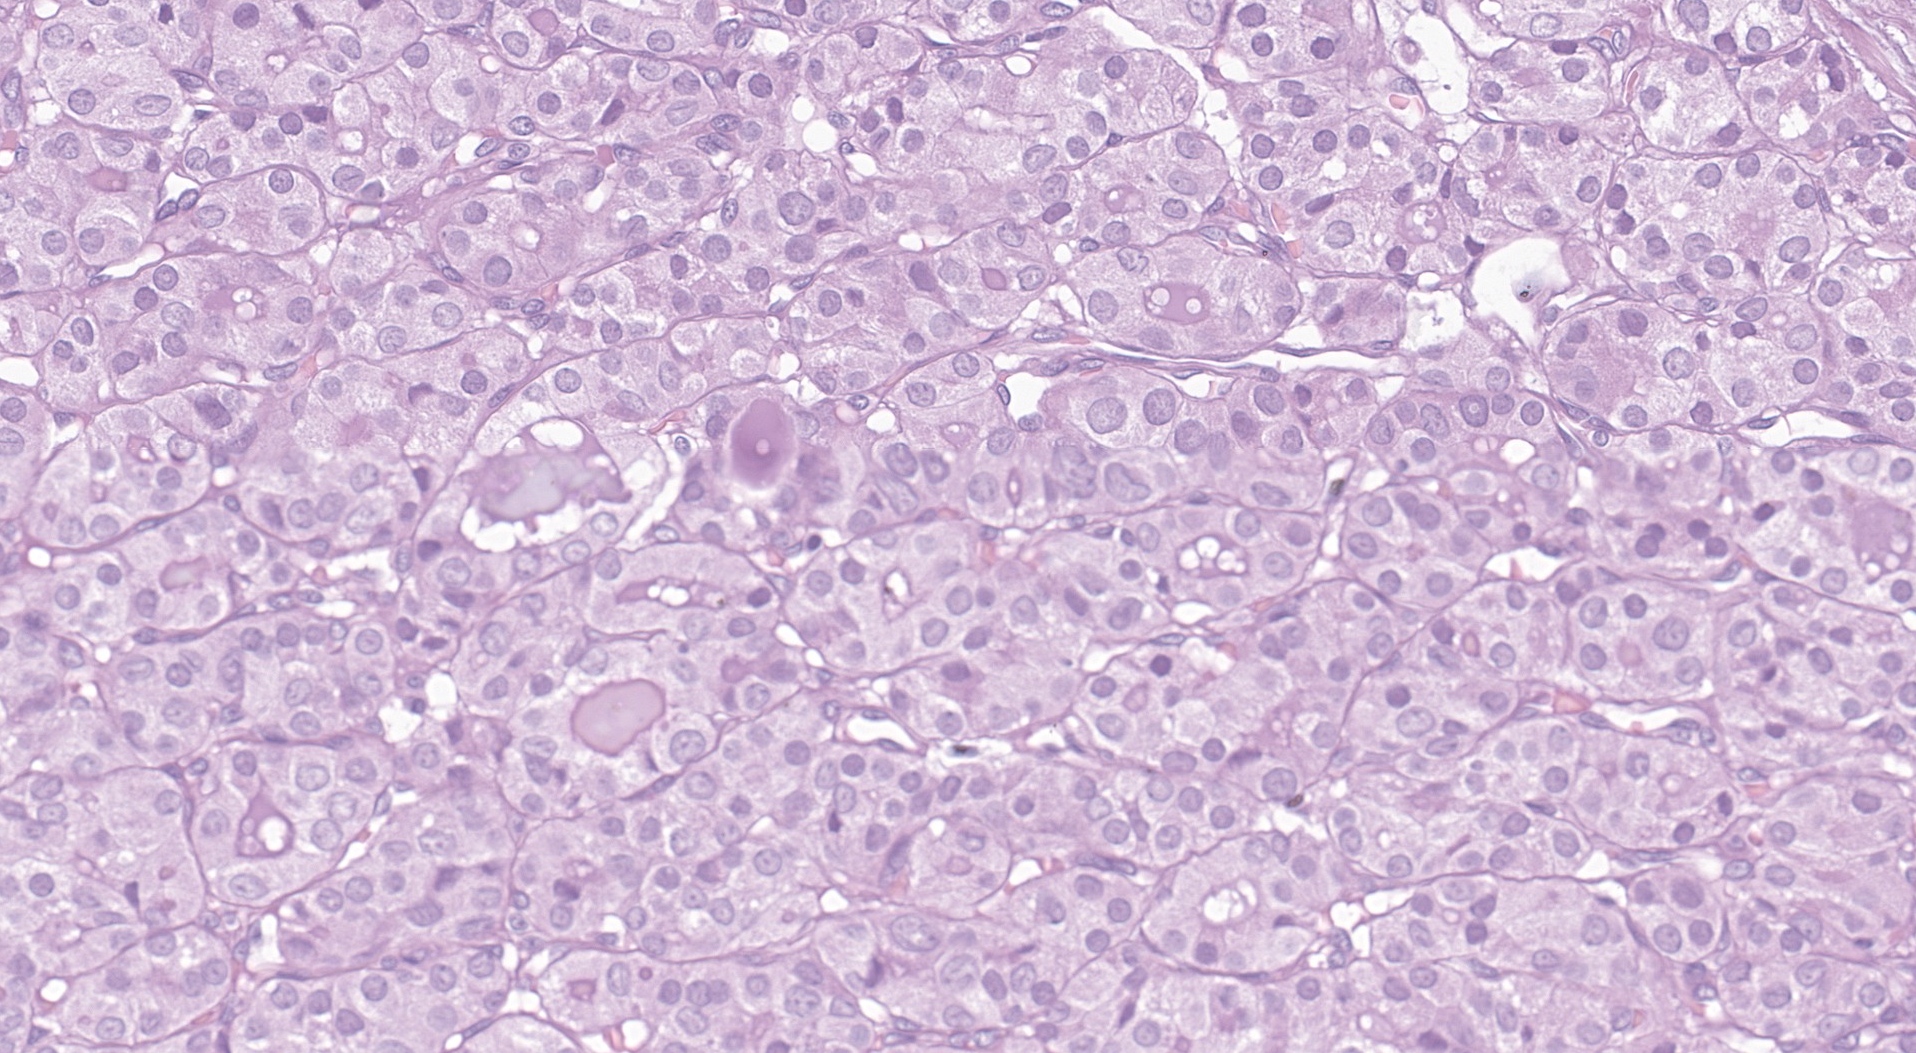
H&E section of a thyroid gland.
Impression: features of papillary thyroid carcinoma.